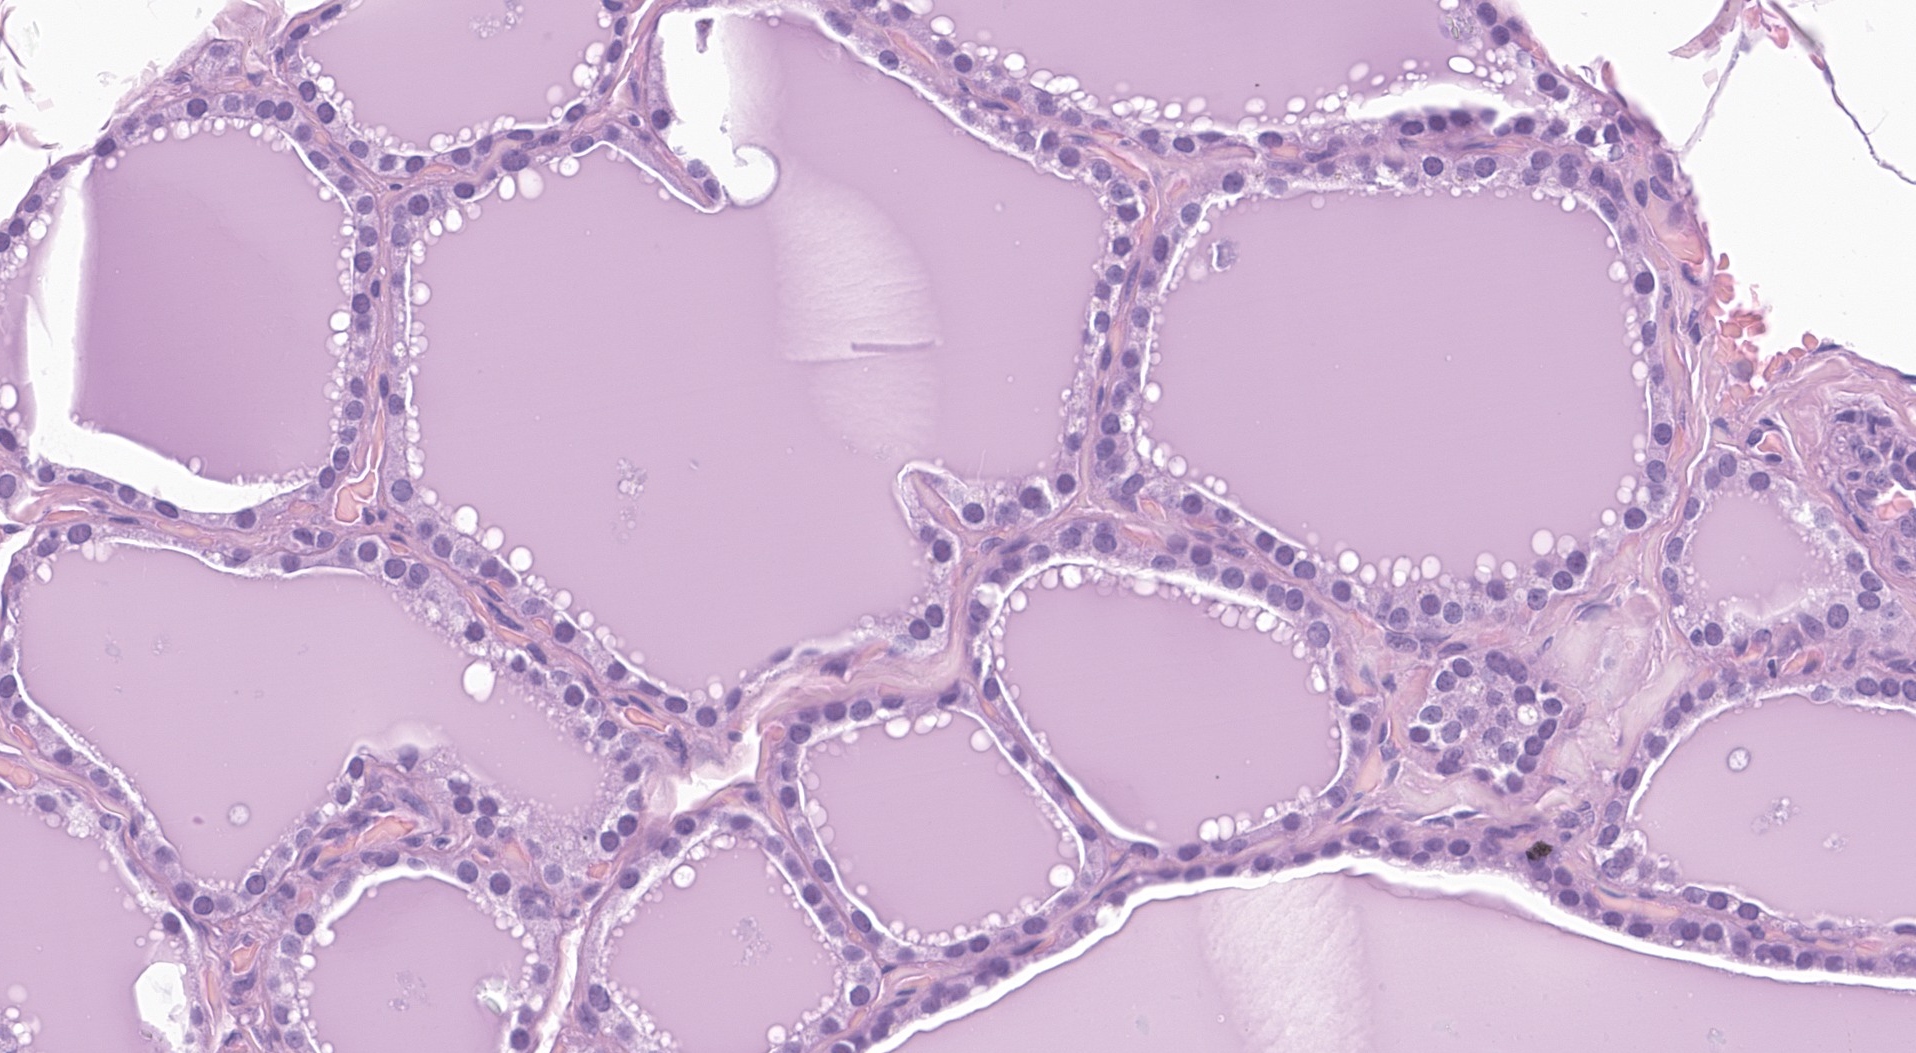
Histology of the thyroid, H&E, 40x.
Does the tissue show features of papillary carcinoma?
No. Features of papillary thyroid carcinoma are not seen.